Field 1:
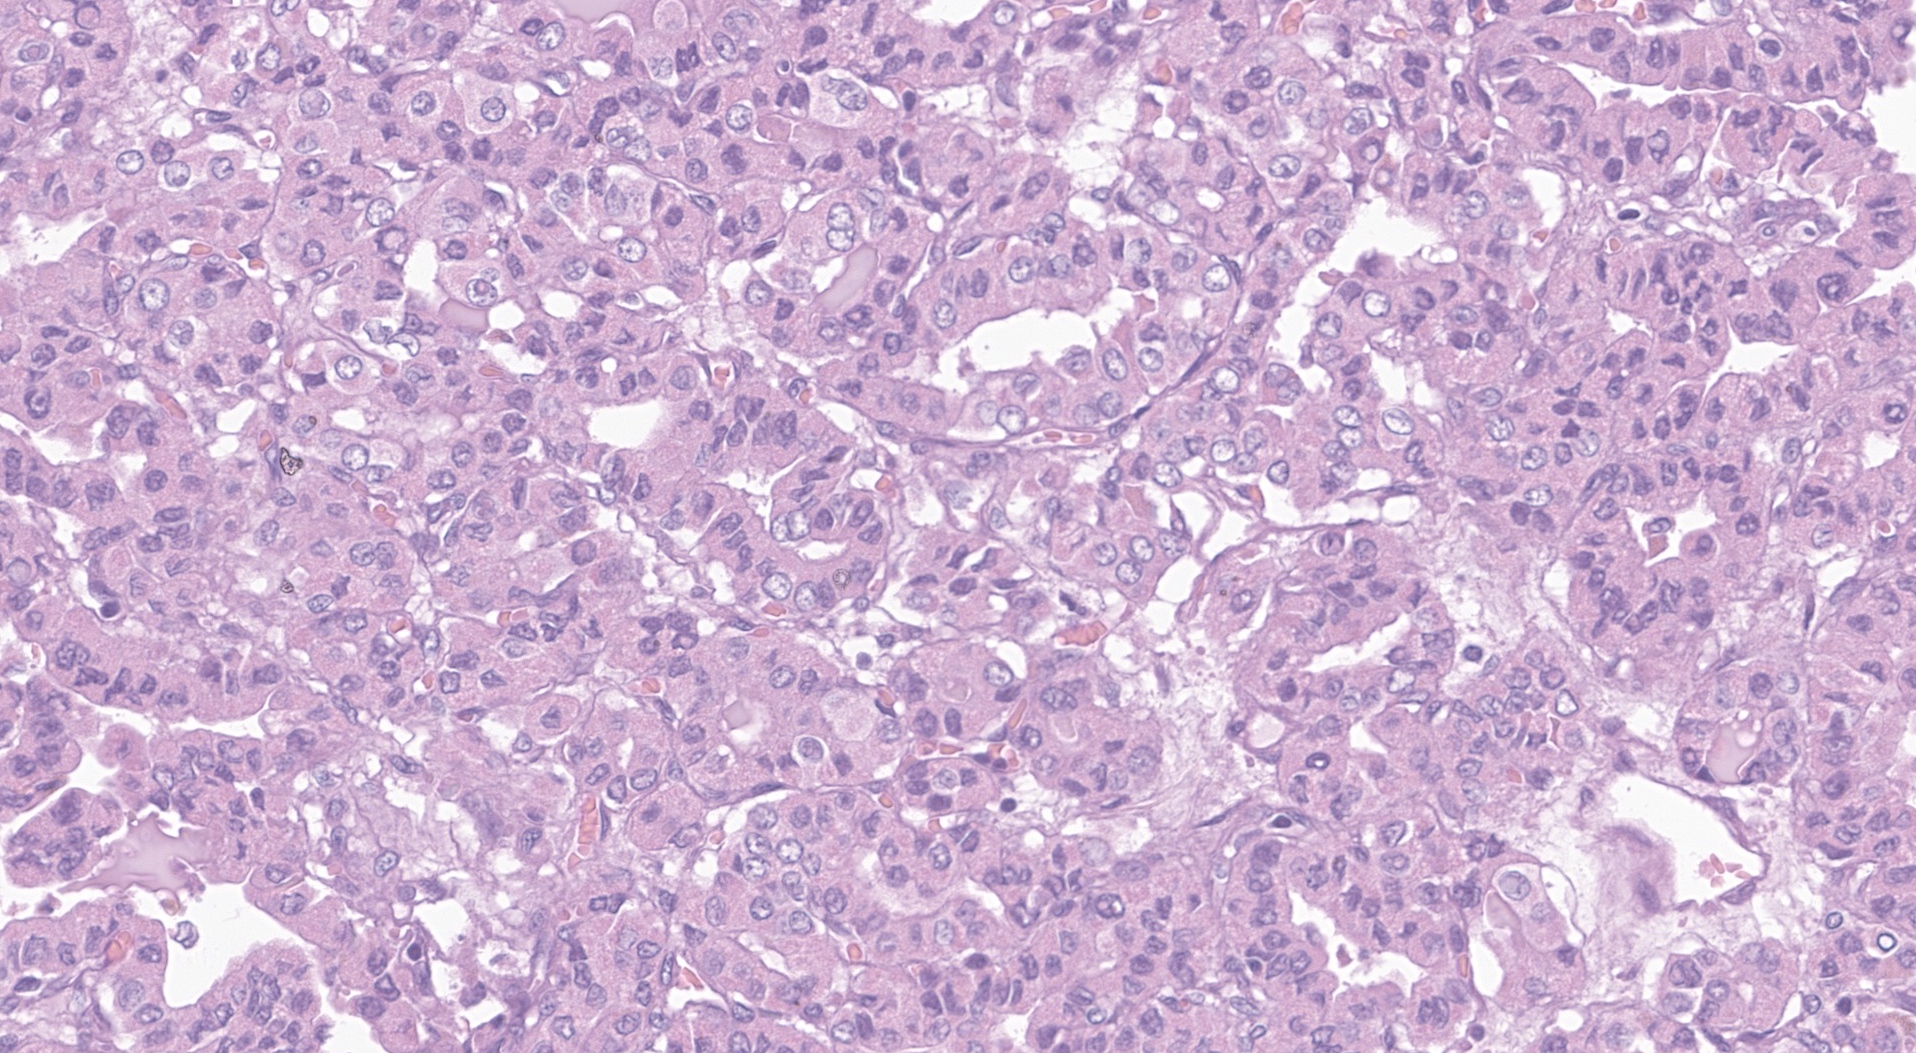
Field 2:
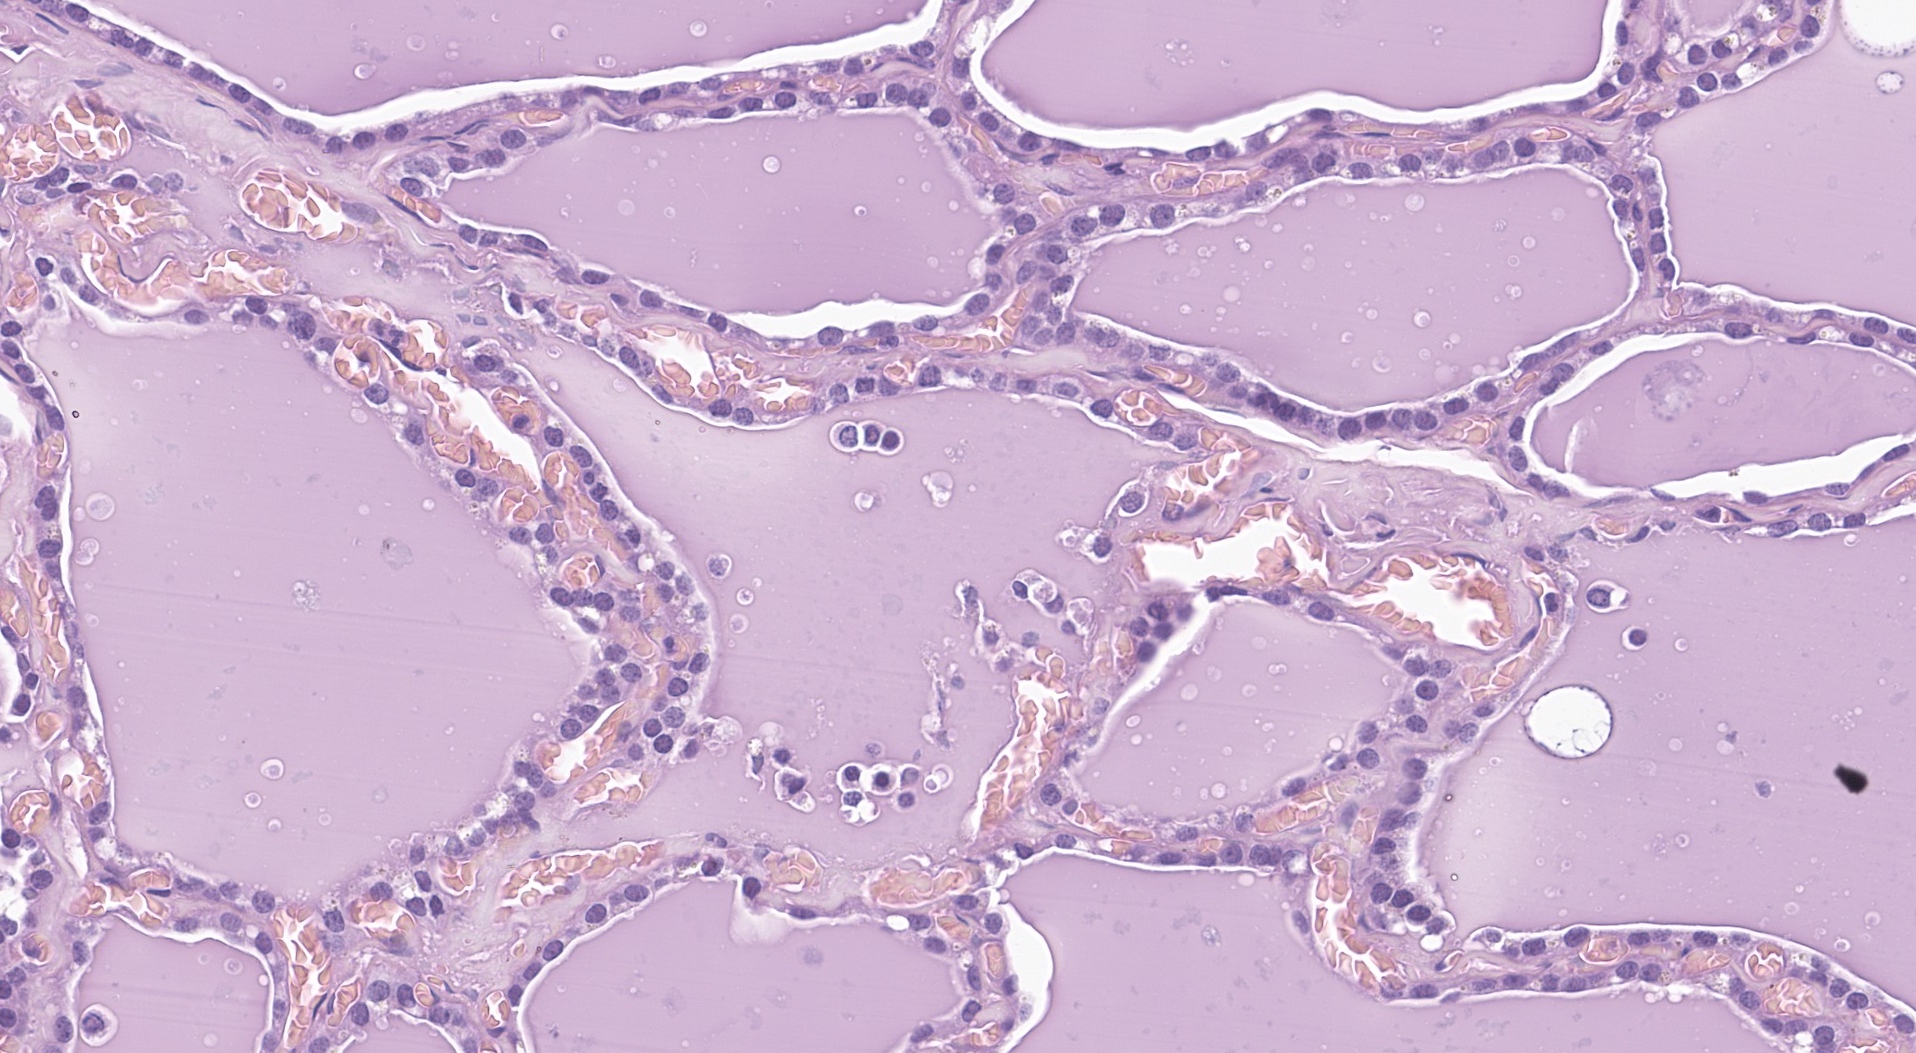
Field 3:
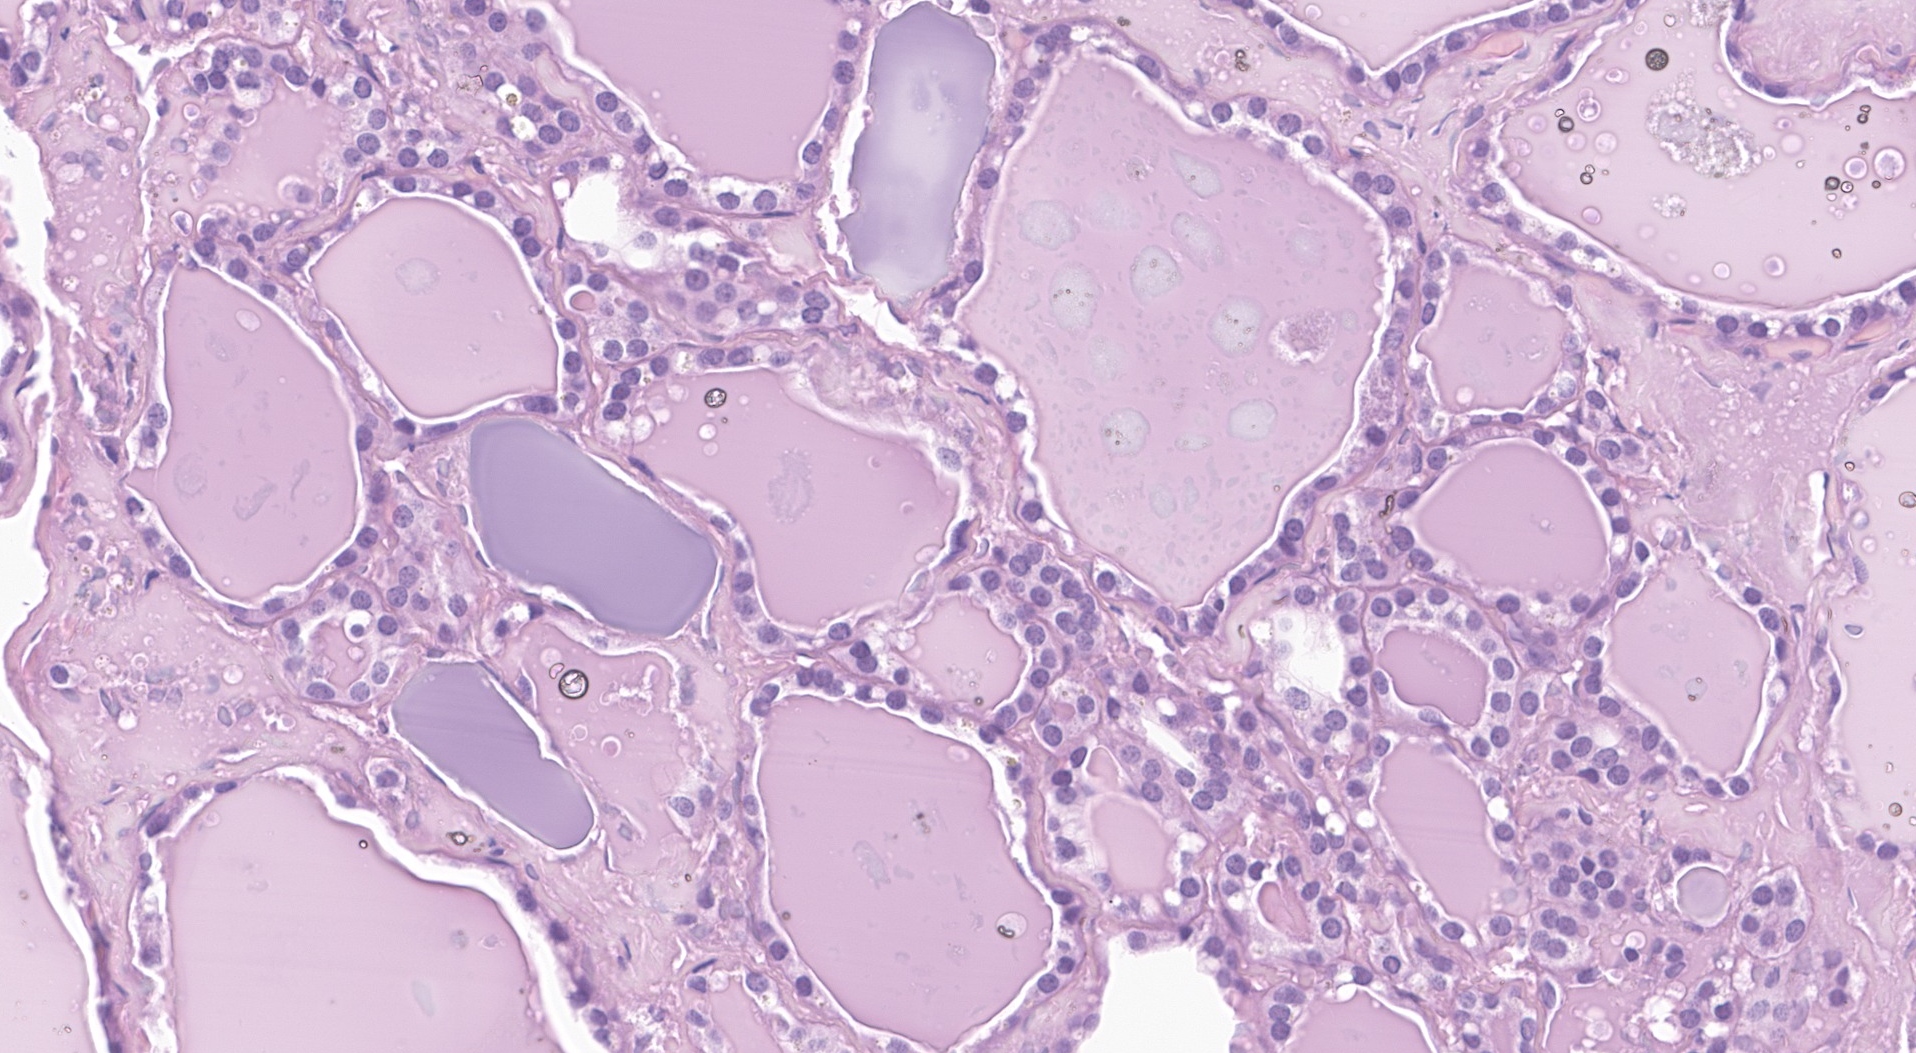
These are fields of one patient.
Thyroid tissue, hematoxylin and eosin, high power.
Field 1: features of papillary thyroid carcinoma (PTC).
Field 2: thyroid tissue without features of papillary carcinoma.
Field 3: thyroid tissue without features of papillary carcinoma.